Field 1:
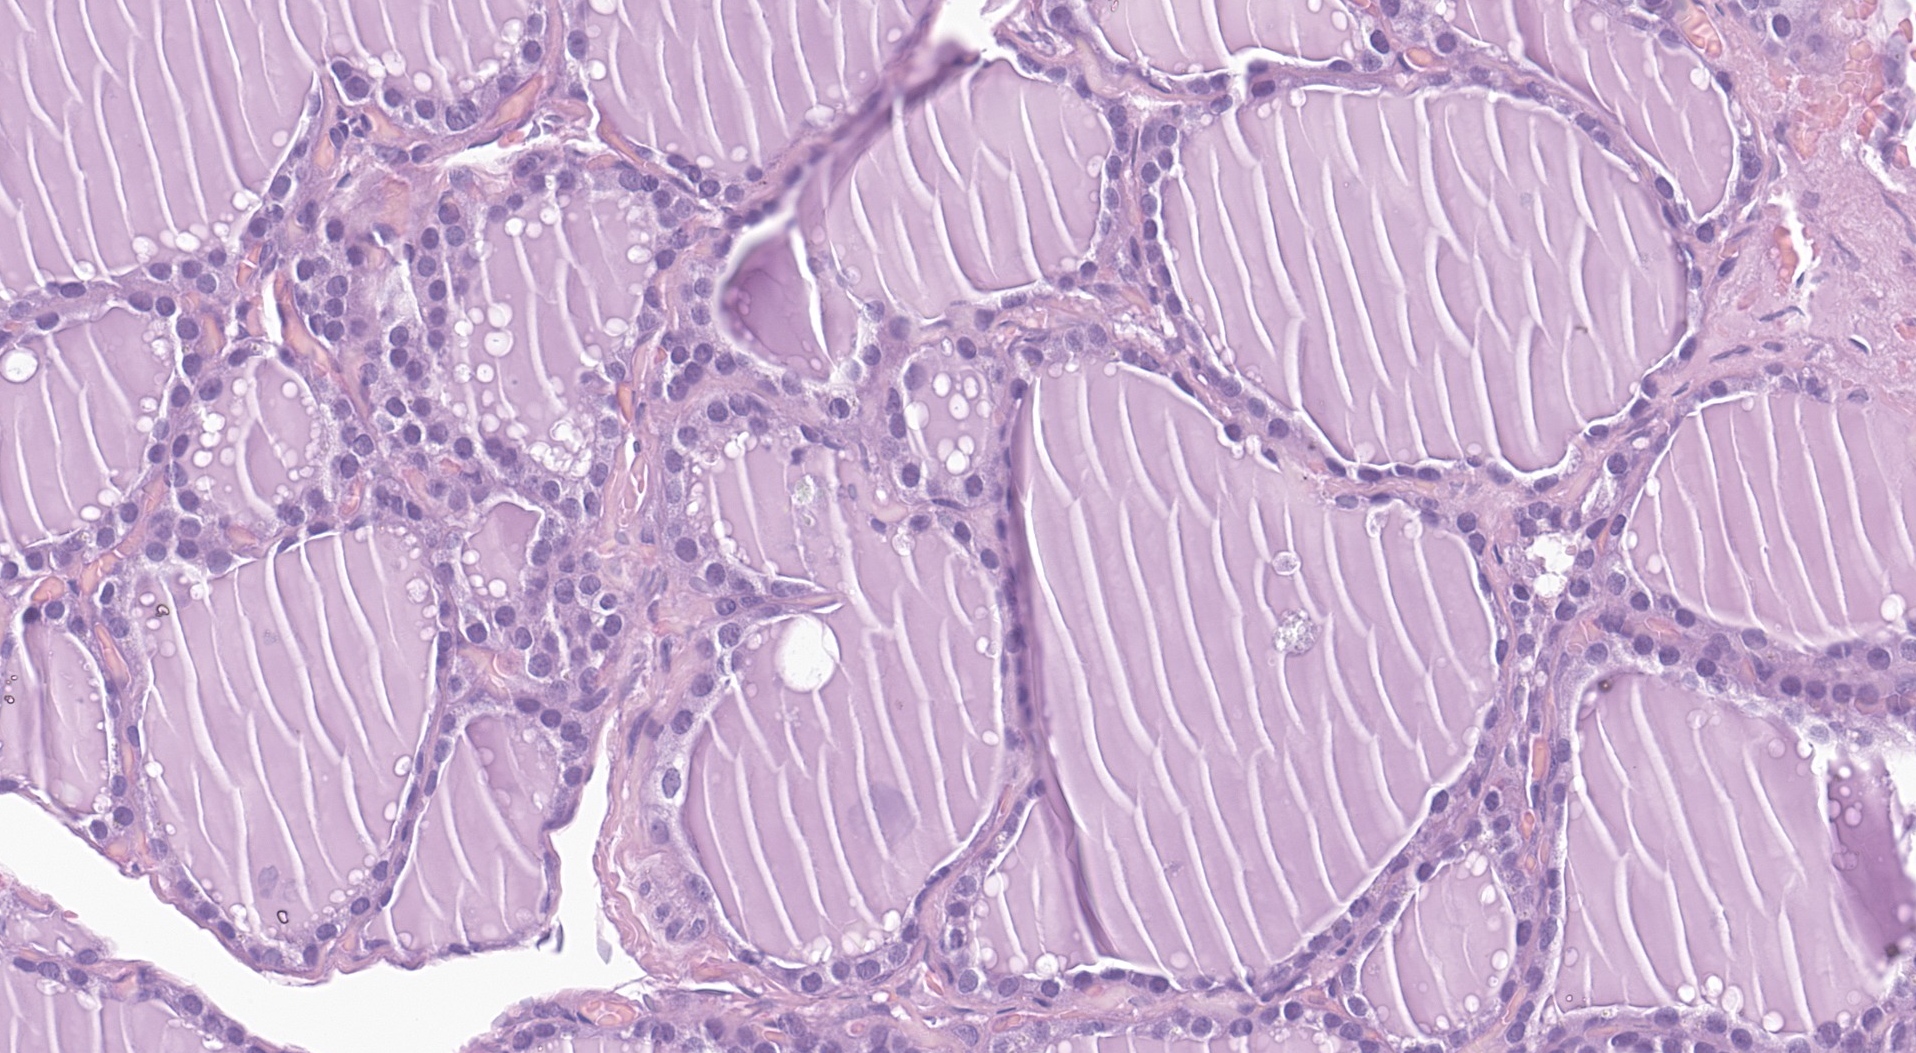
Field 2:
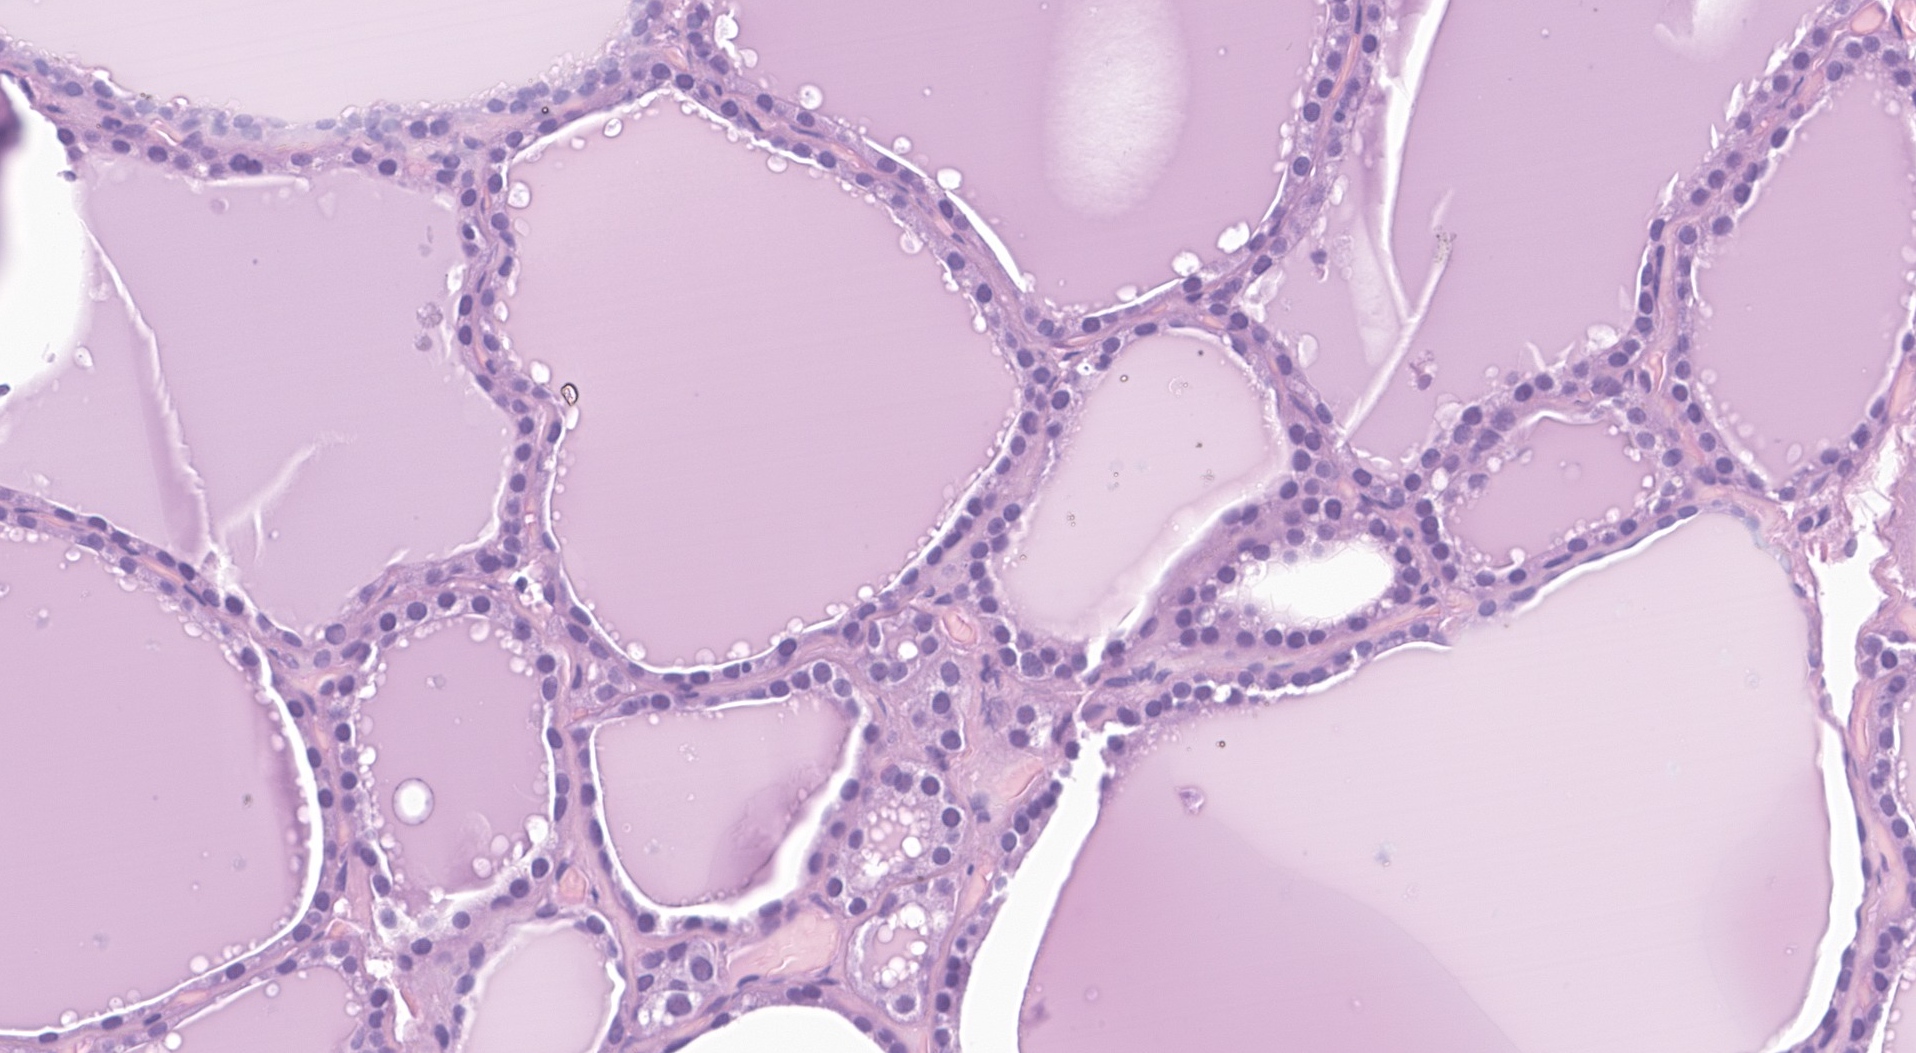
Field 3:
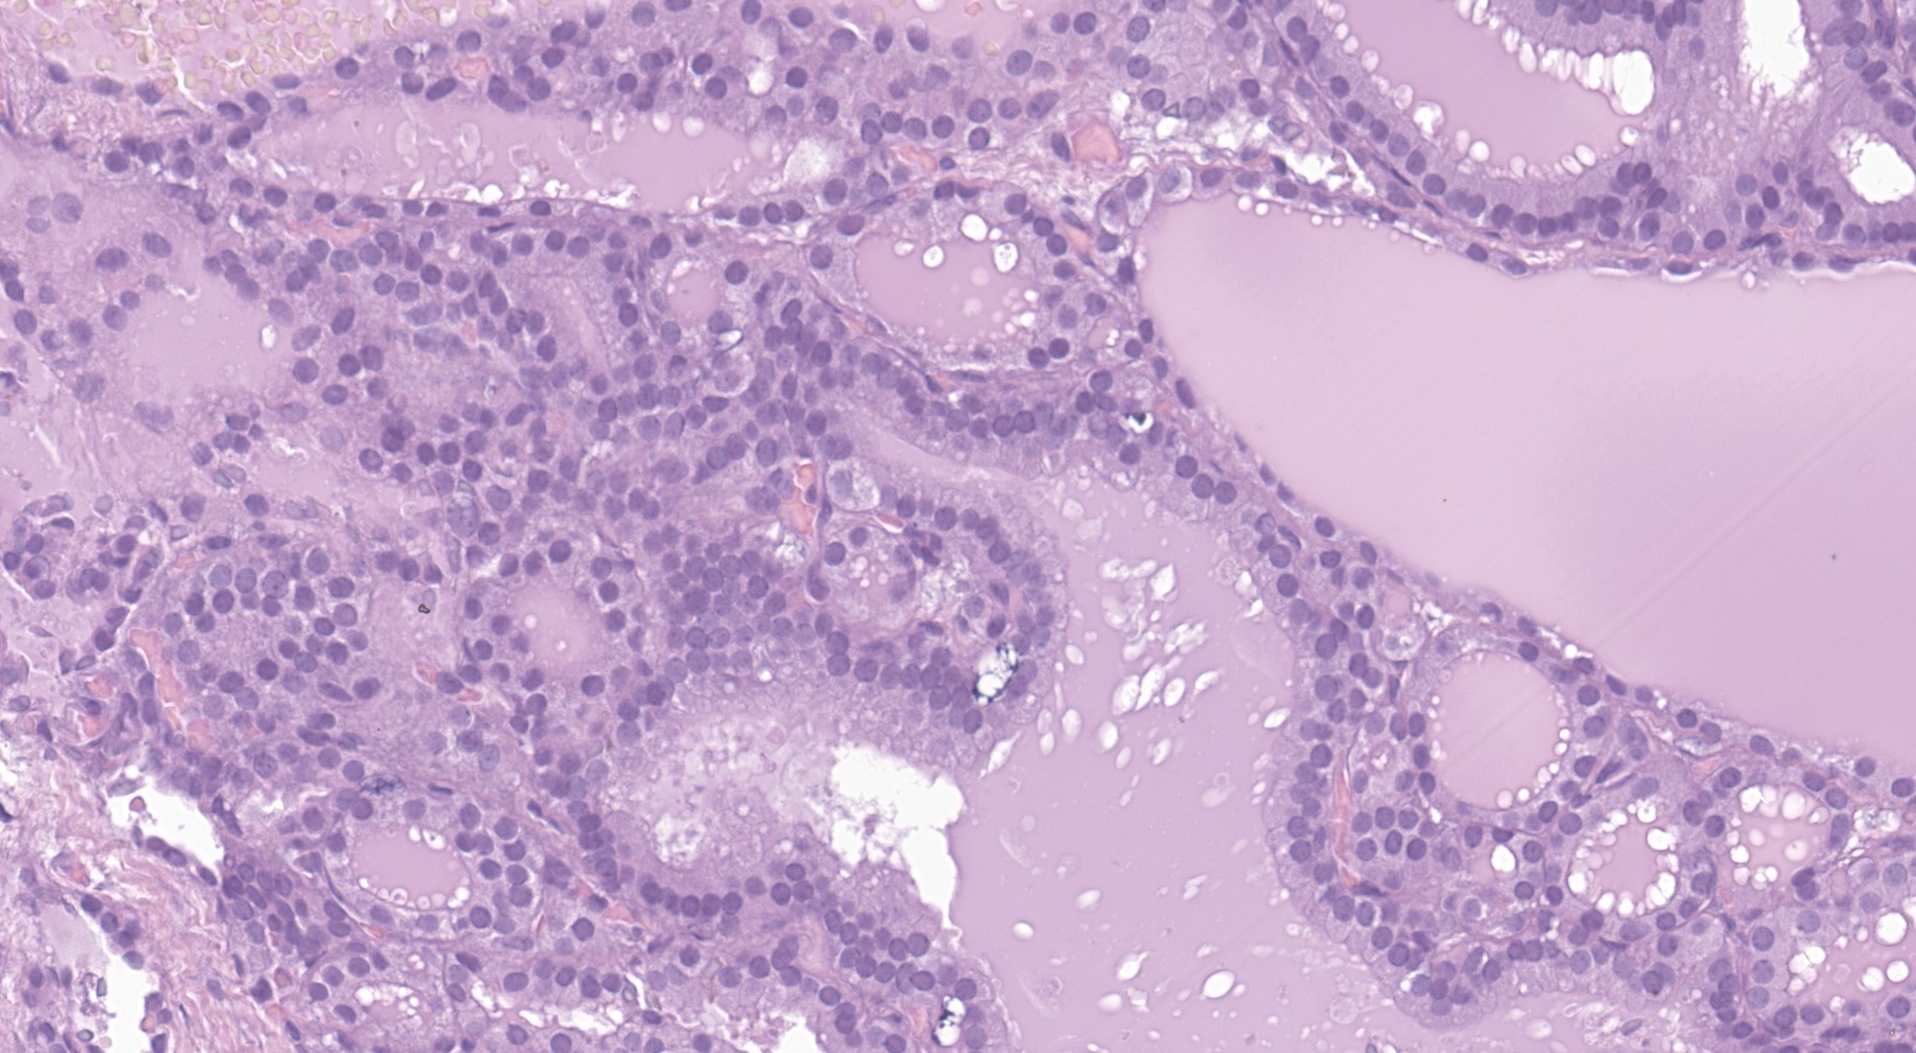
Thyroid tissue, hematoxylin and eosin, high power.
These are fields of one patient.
There are no features of papillary thyroid carcinoma.